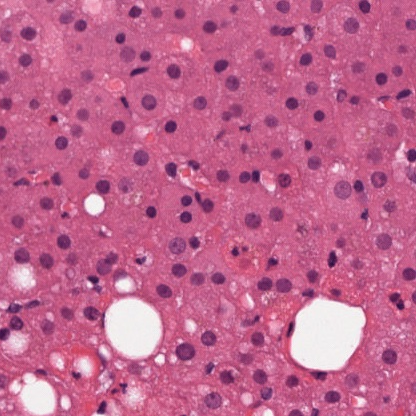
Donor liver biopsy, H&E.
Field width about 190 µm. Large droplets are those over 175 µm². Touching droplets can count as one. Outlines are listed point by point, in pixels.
Fat droplets take up about 6% of the tissue in this field, mostly large droplets by area: 3 large droplets (about 4% of the tissue) and about 15 small droplets.
The large droplets:
(30, 380) (23, 391) (24, 405) (33, 415) (42, 415) (48, 411) (51, 405) (50, 387) (41, 380)
(120, 300) (116, 302) (103, 316) (102, 327) (108, 341) (120, 352) (128, 357) (137, 360) (144, 360) (154, 350) (160, 336) (159, 316) (152, 307) (140, 299)
(304, 307) (294, 324) (293, 354) (295, 360) (301, 367) (309, 371) (334, 369) (341, 366) (360, 333) (362, 311) (357, 307) (327, 305)